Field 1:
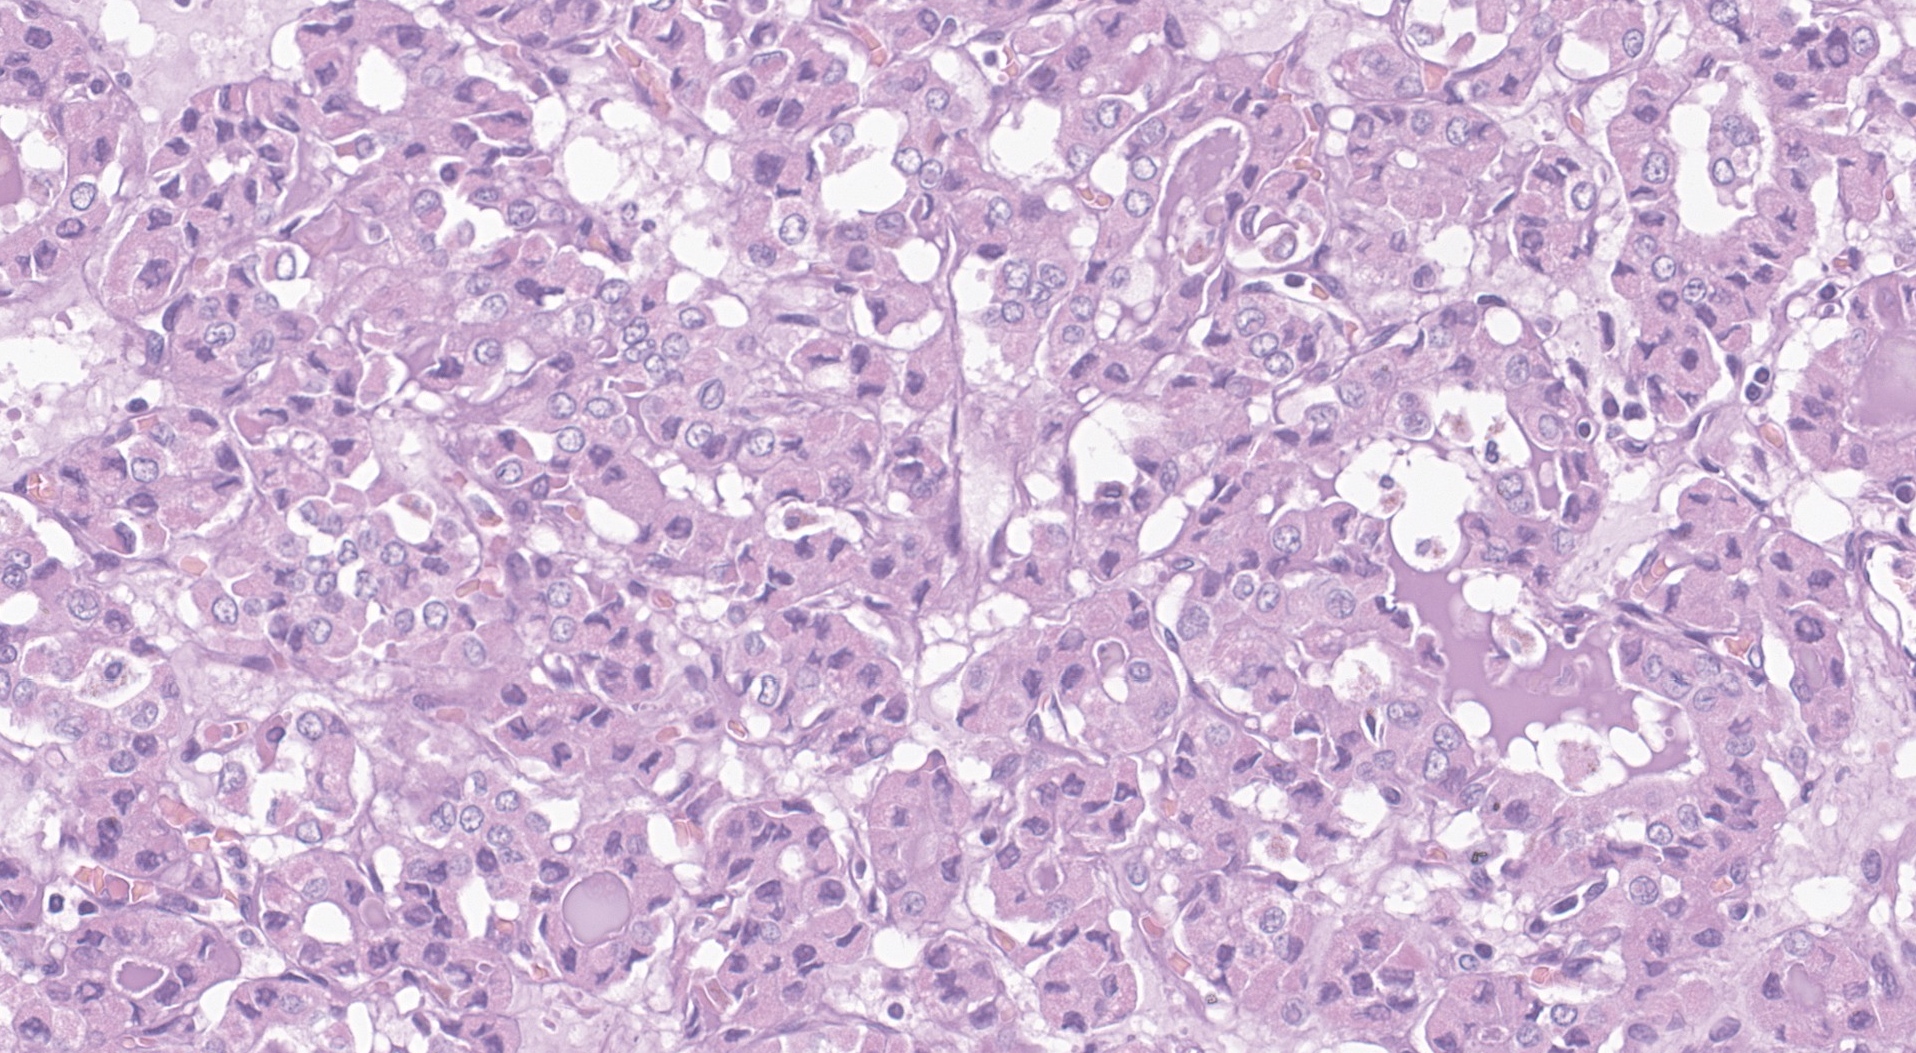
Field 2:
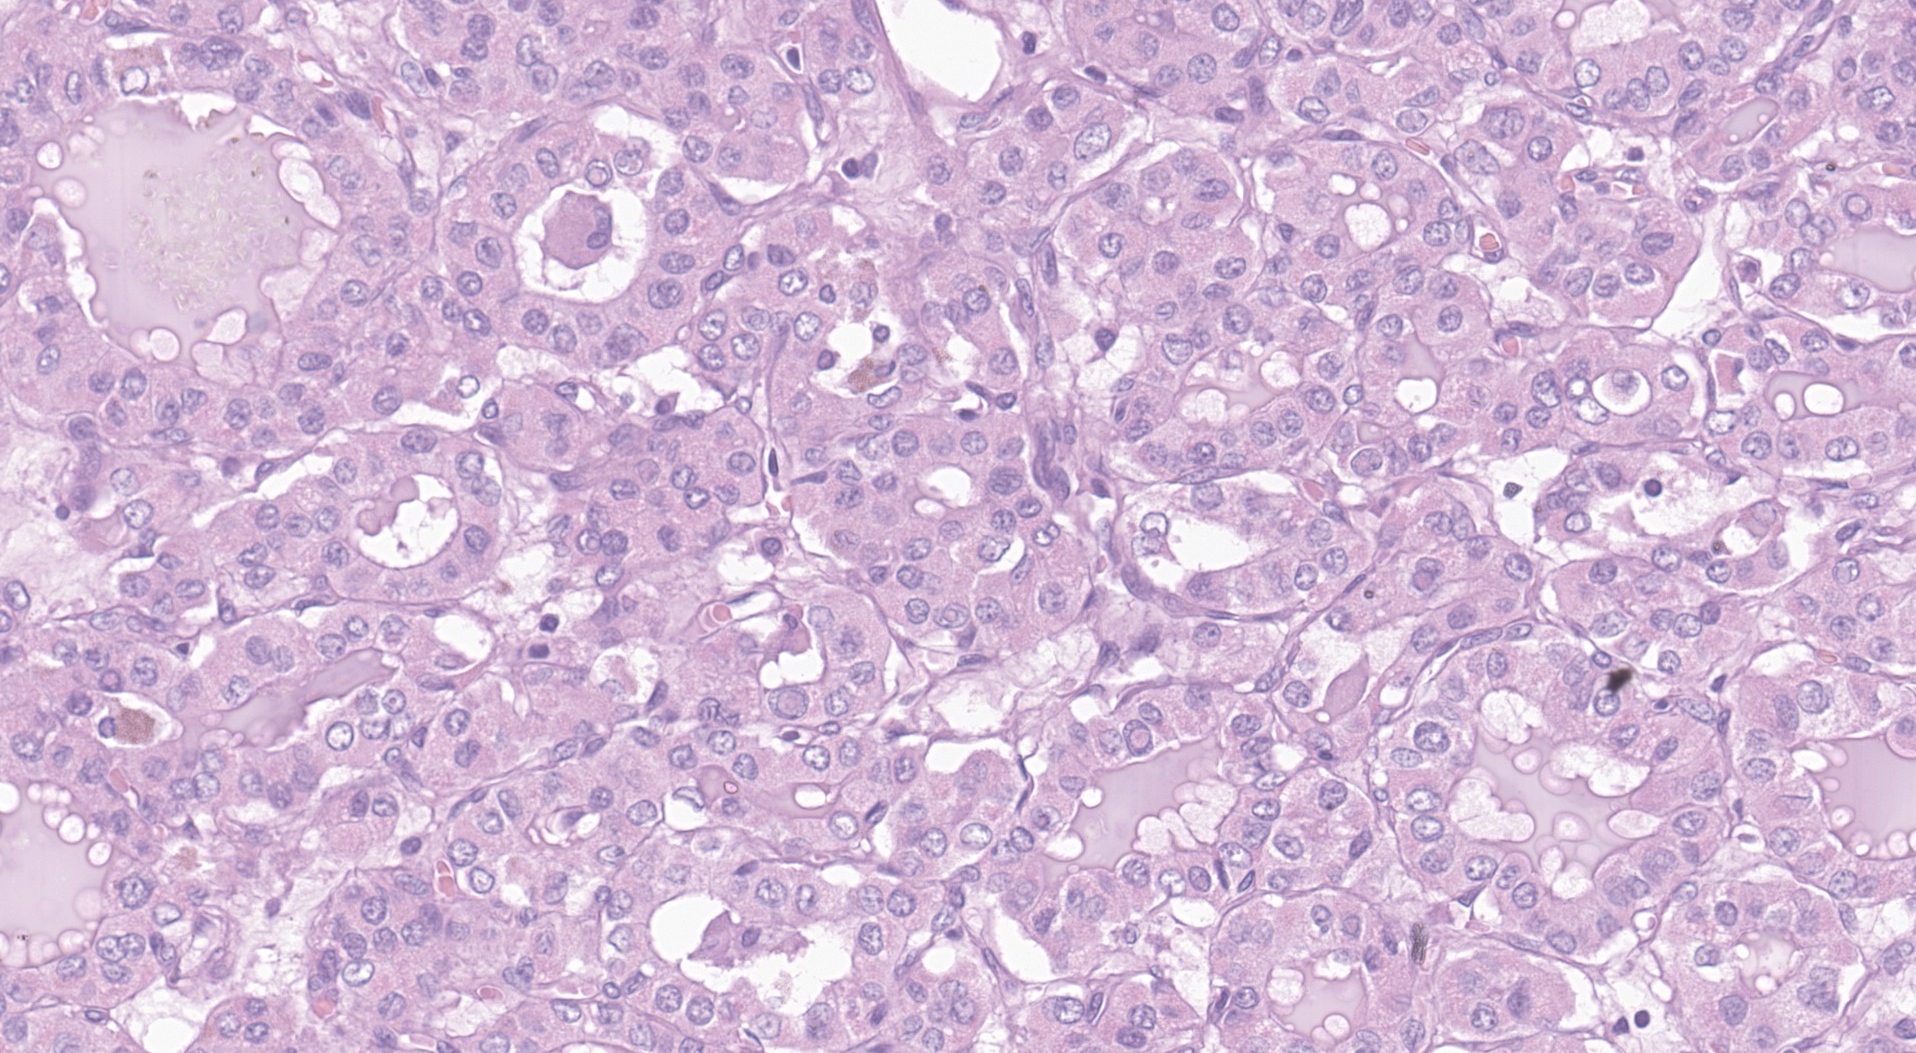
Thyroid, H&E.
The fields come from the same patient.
Field 1: features of papillary thyroid carcinoma (PTC).
Field 2: features of papillary thyroid carcinoma (PTC).